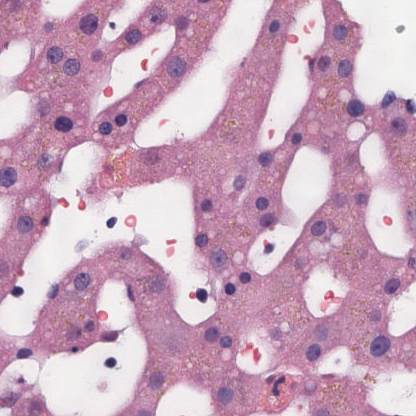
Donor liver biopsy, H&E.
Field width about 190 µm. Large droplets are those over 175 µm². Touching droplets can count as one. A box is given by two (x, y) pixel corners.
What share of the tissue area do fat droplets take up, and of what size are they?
About 0.6%.
Only small droplets, 11 in all.